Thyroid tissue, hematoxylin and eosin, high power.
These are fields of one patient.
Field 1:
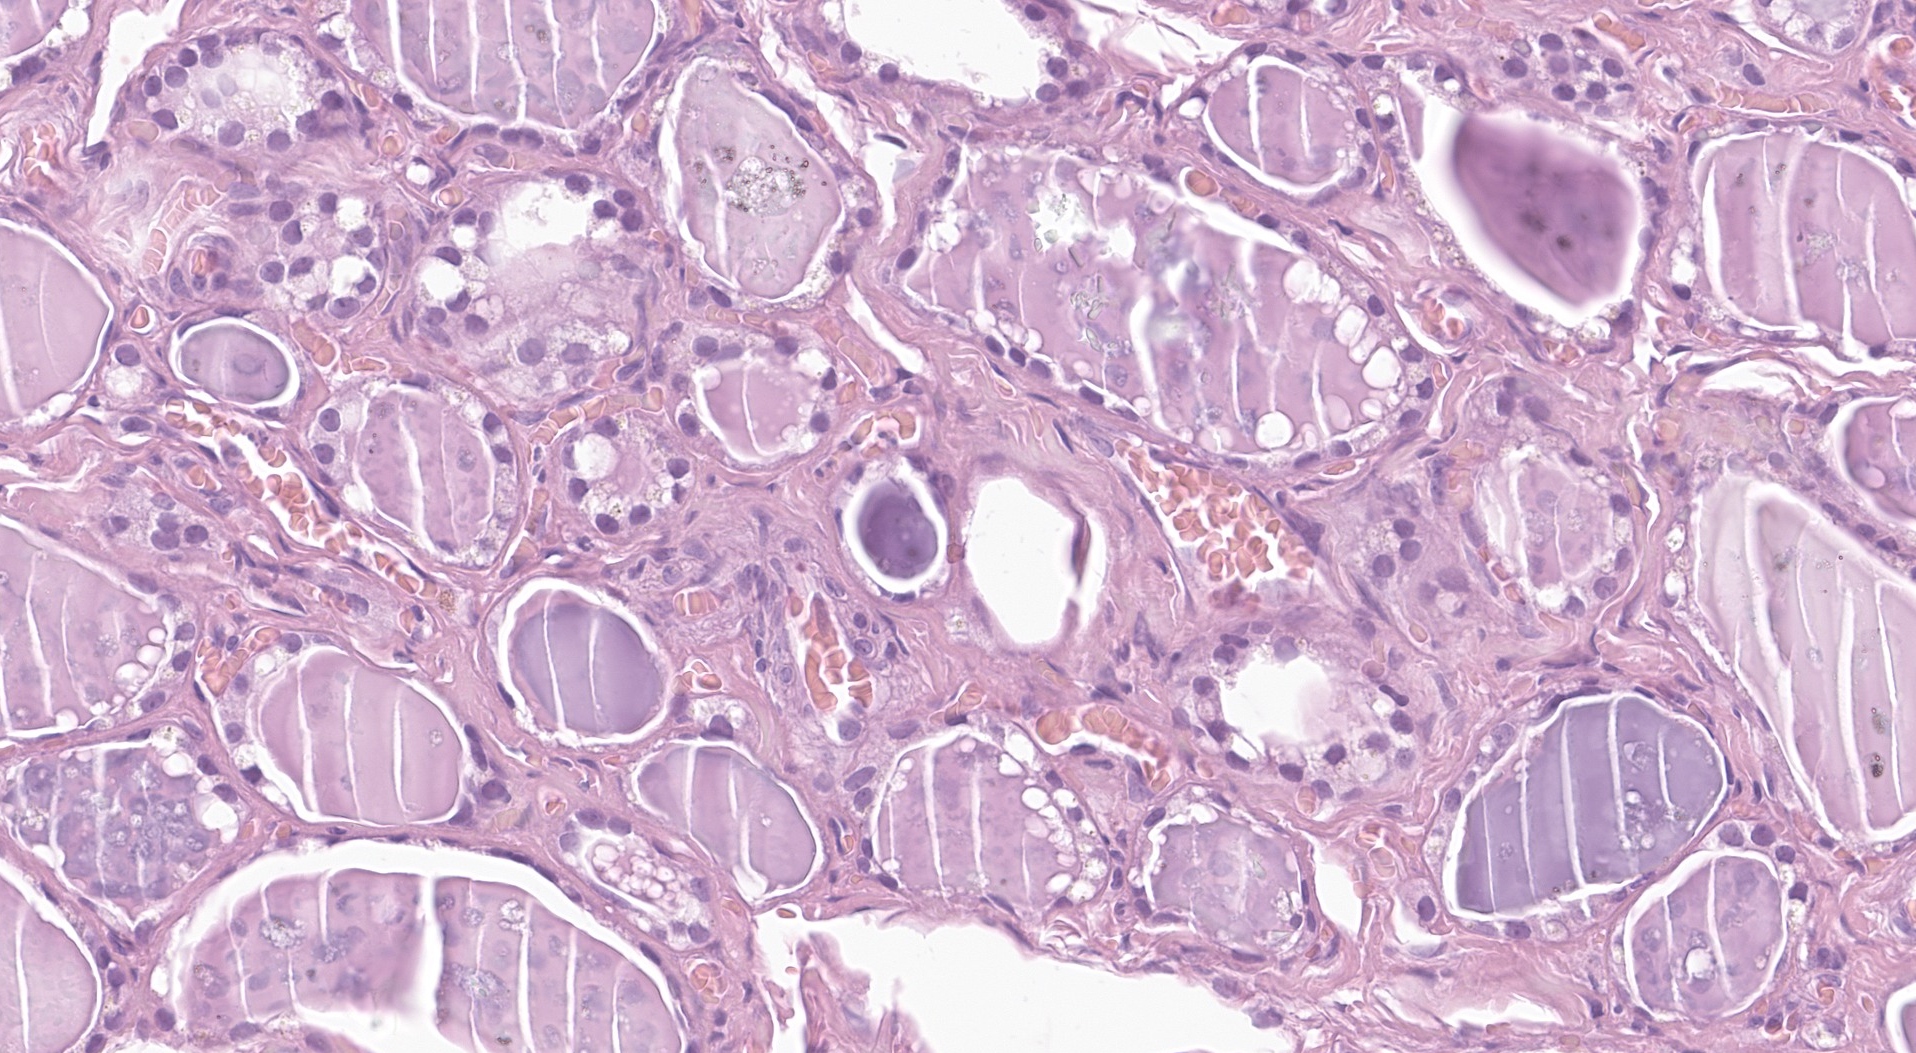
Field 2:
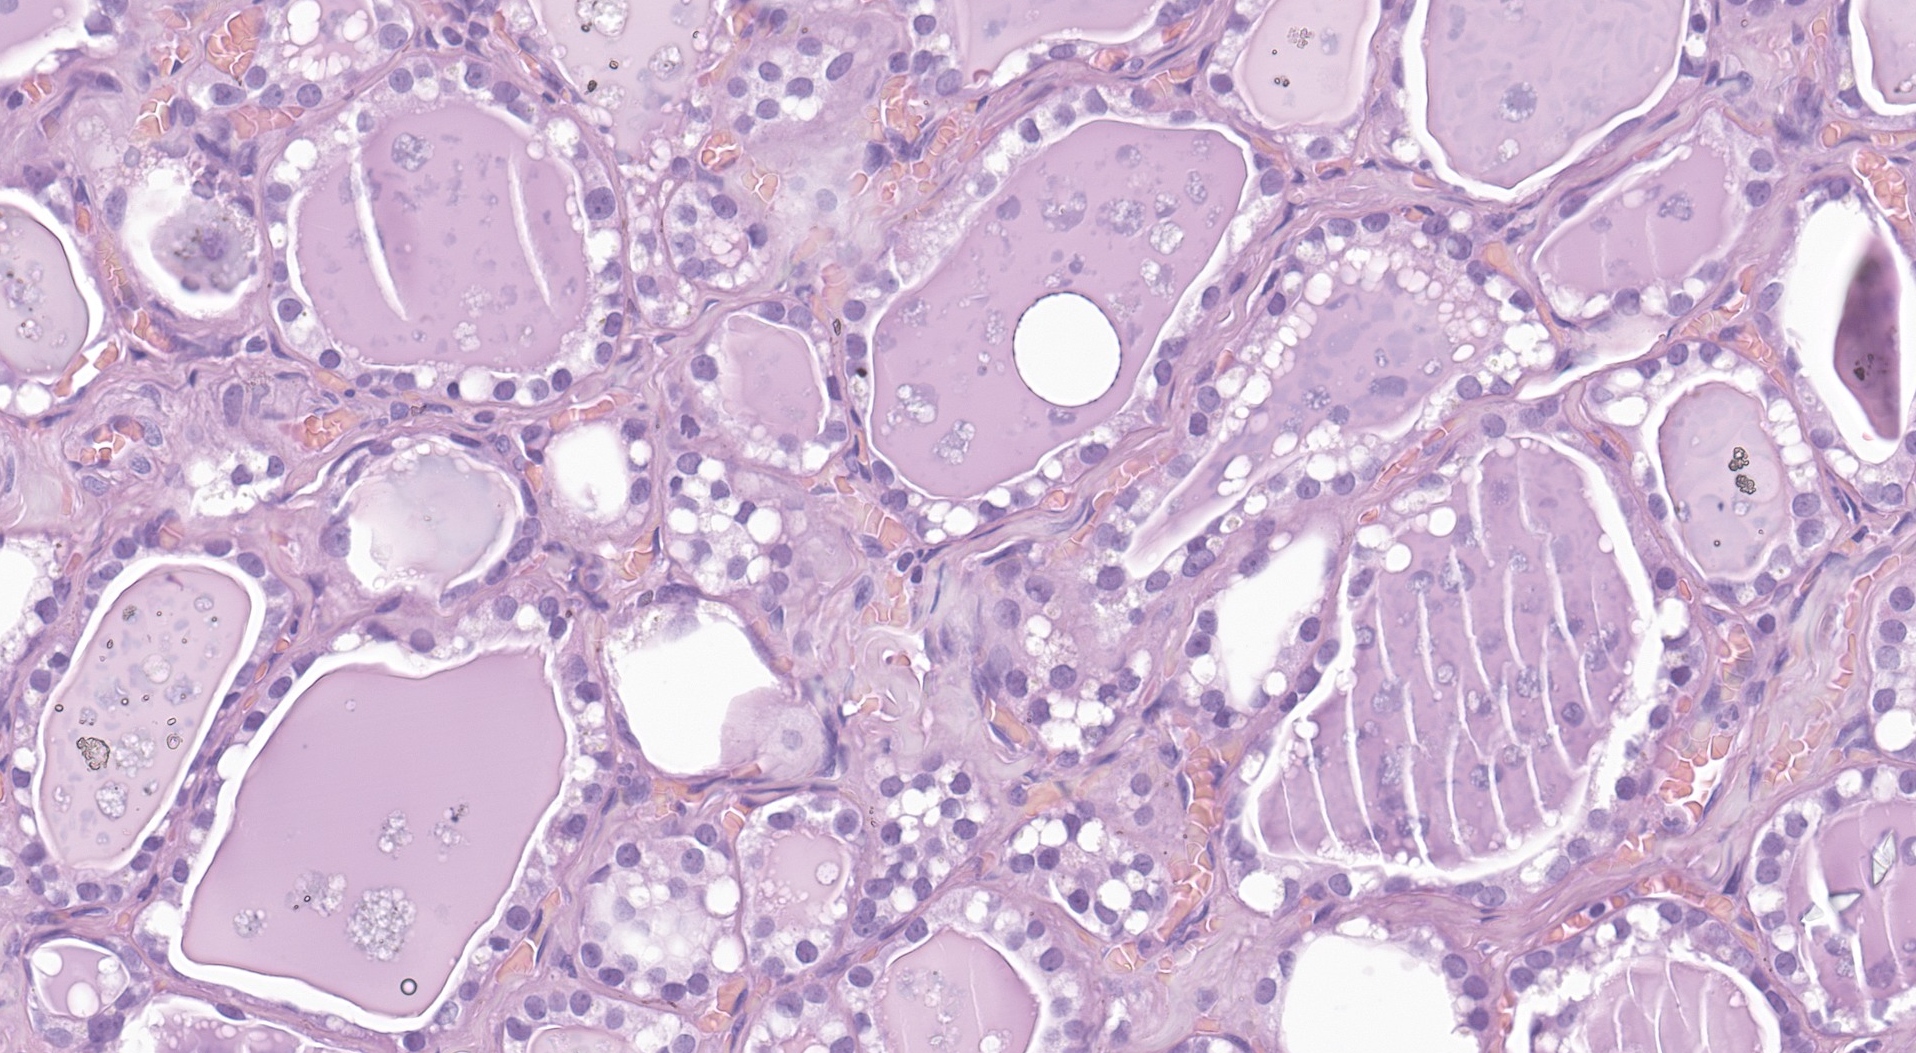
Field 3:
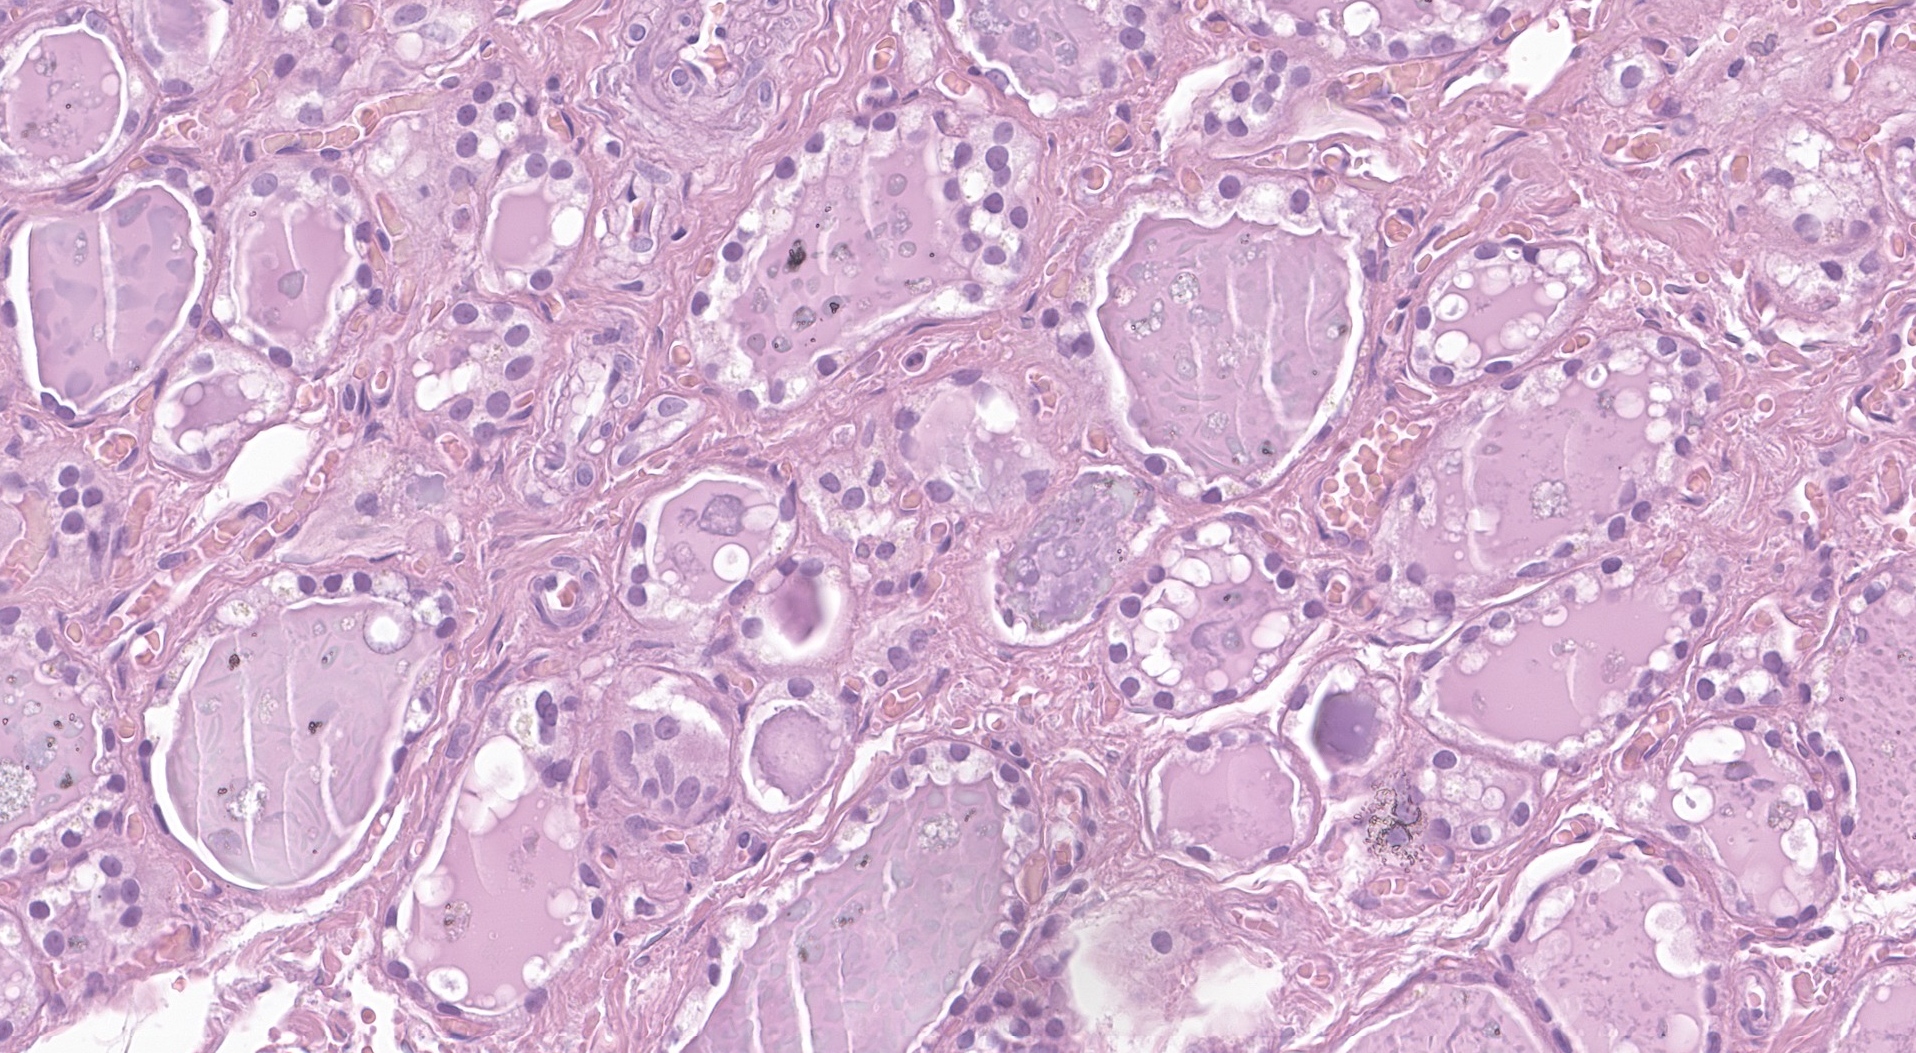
Findings: no features of papillary thyroid carcinoma.